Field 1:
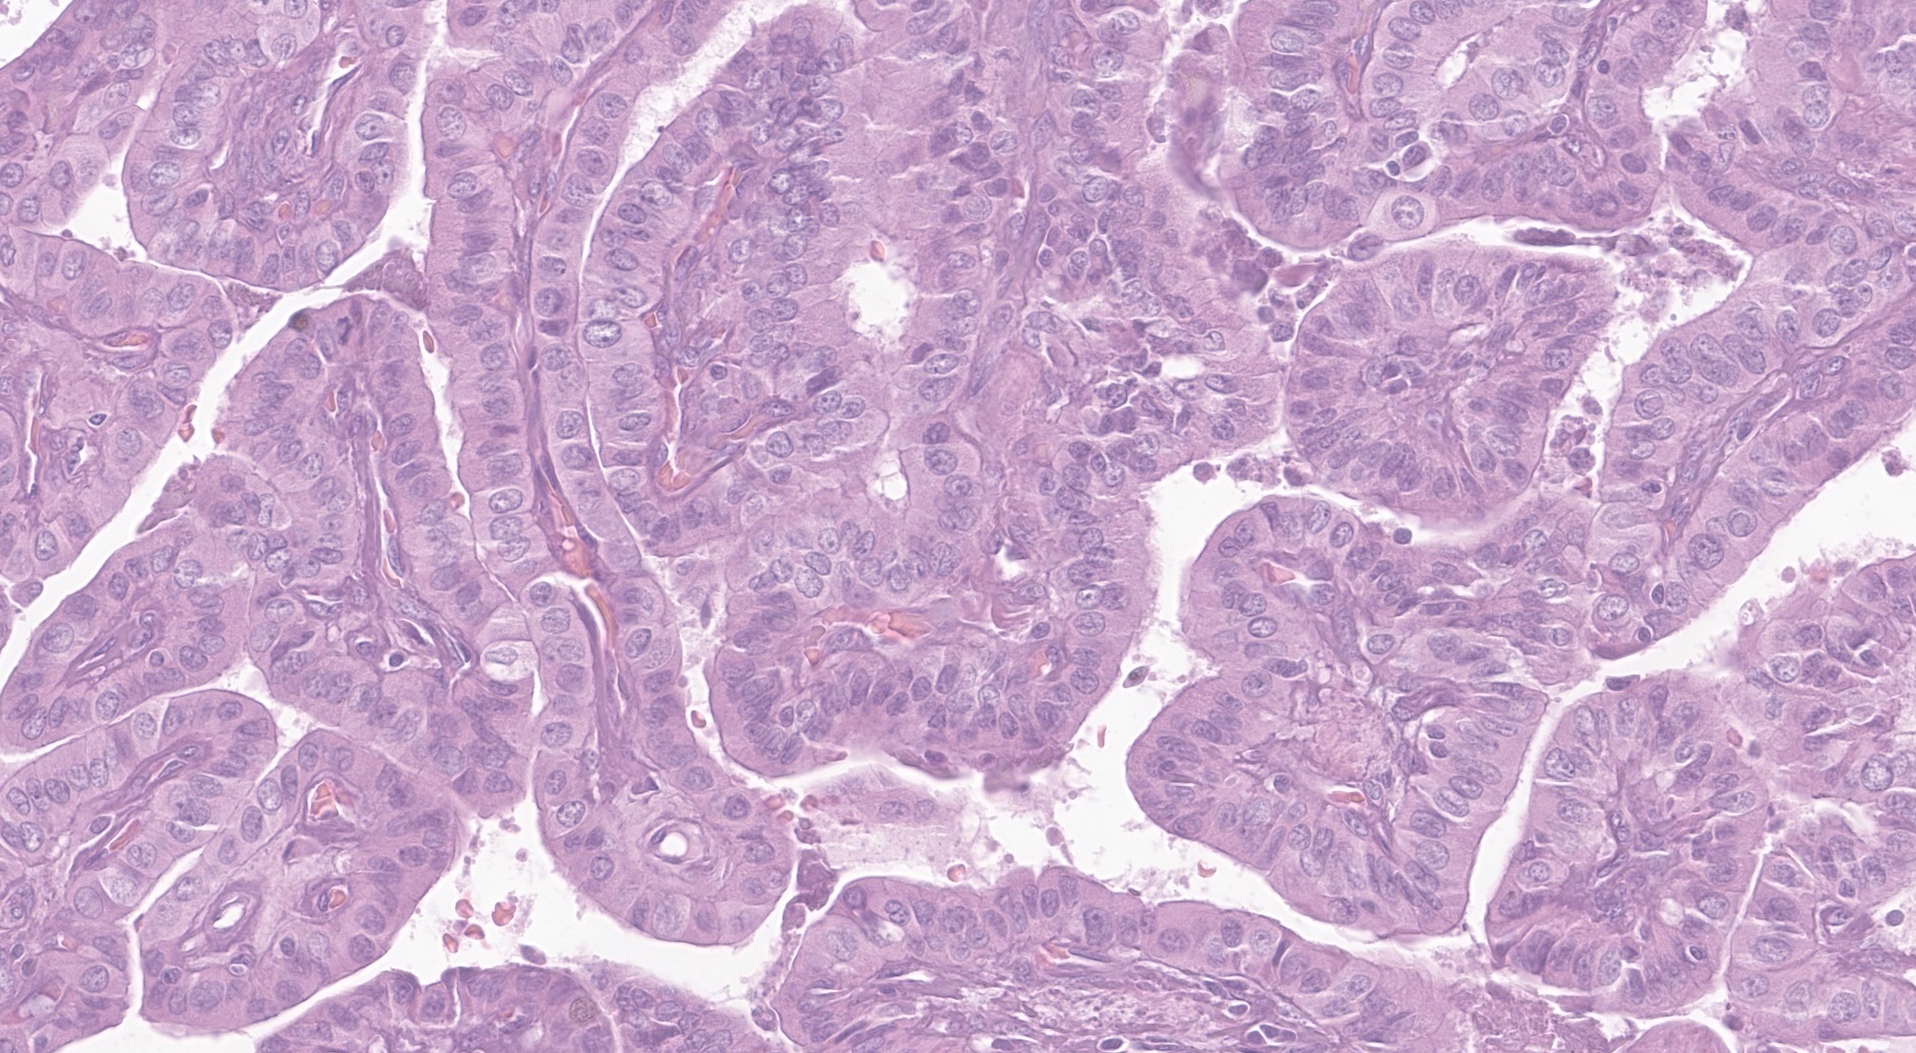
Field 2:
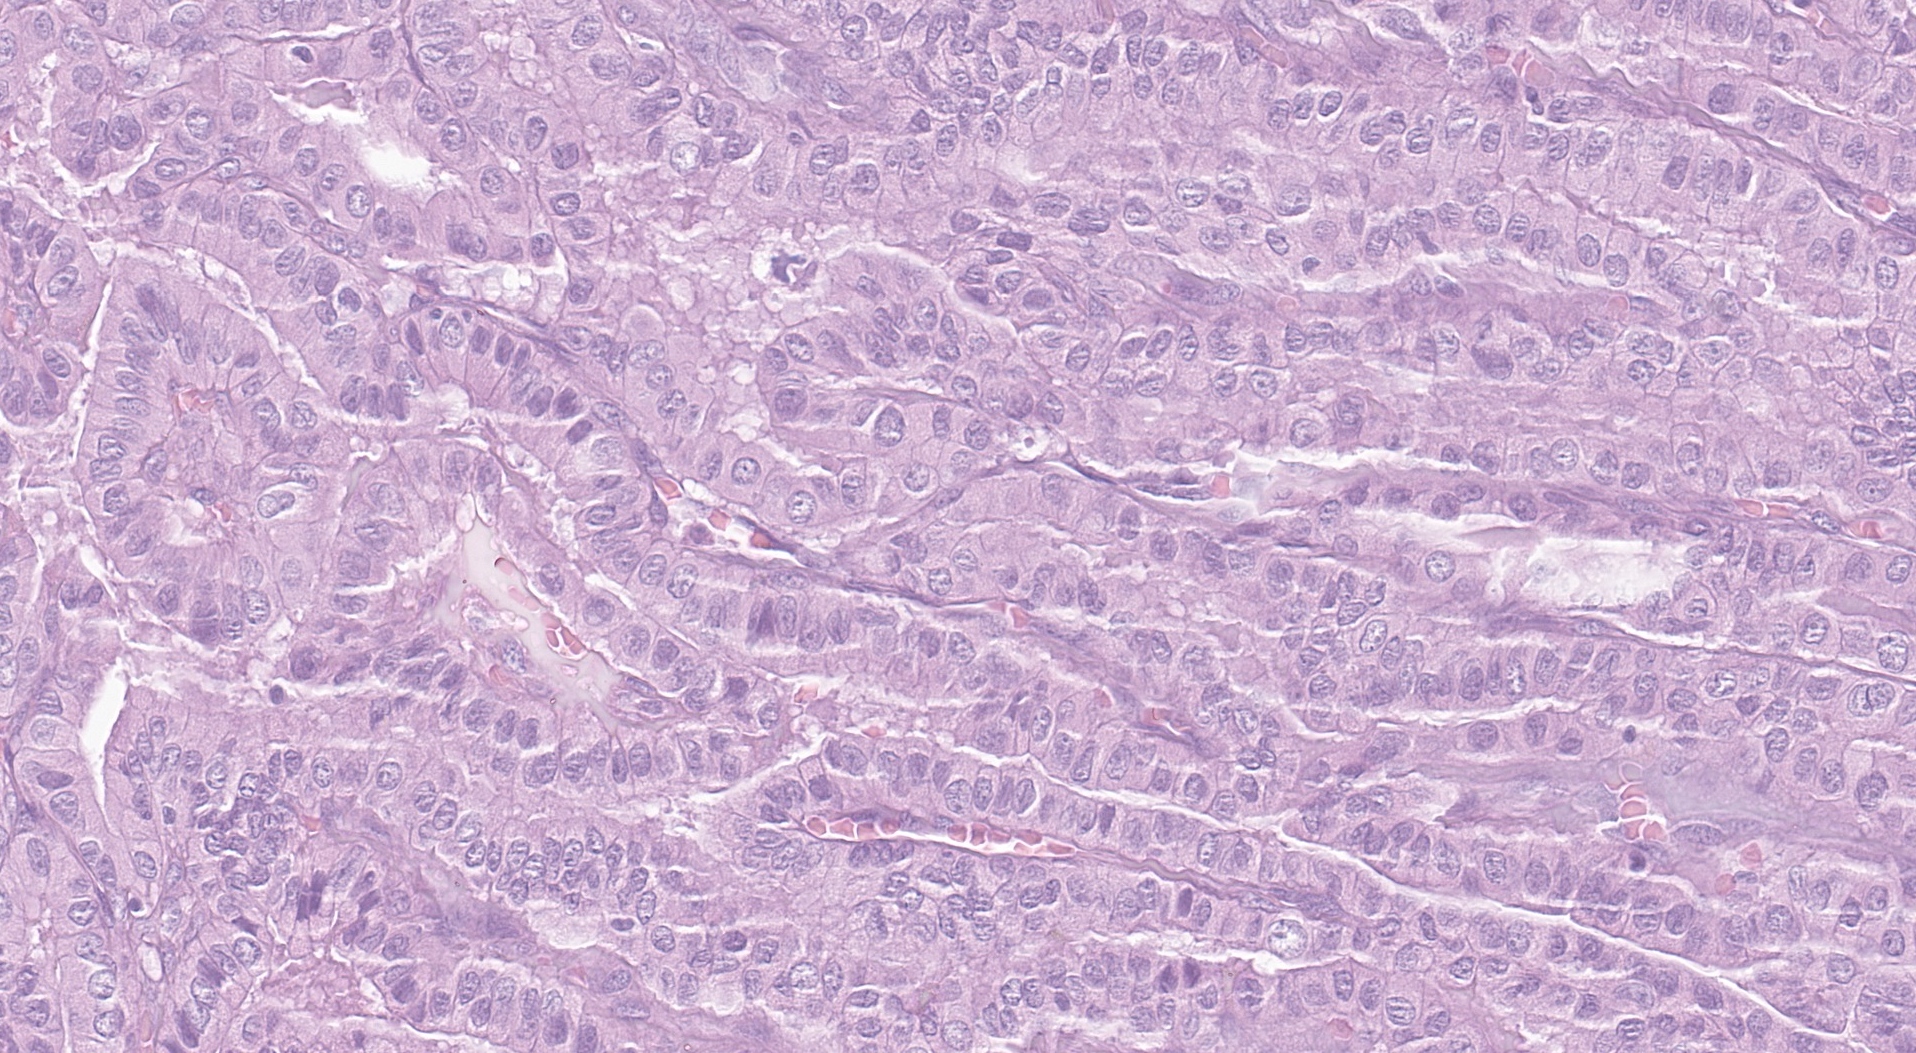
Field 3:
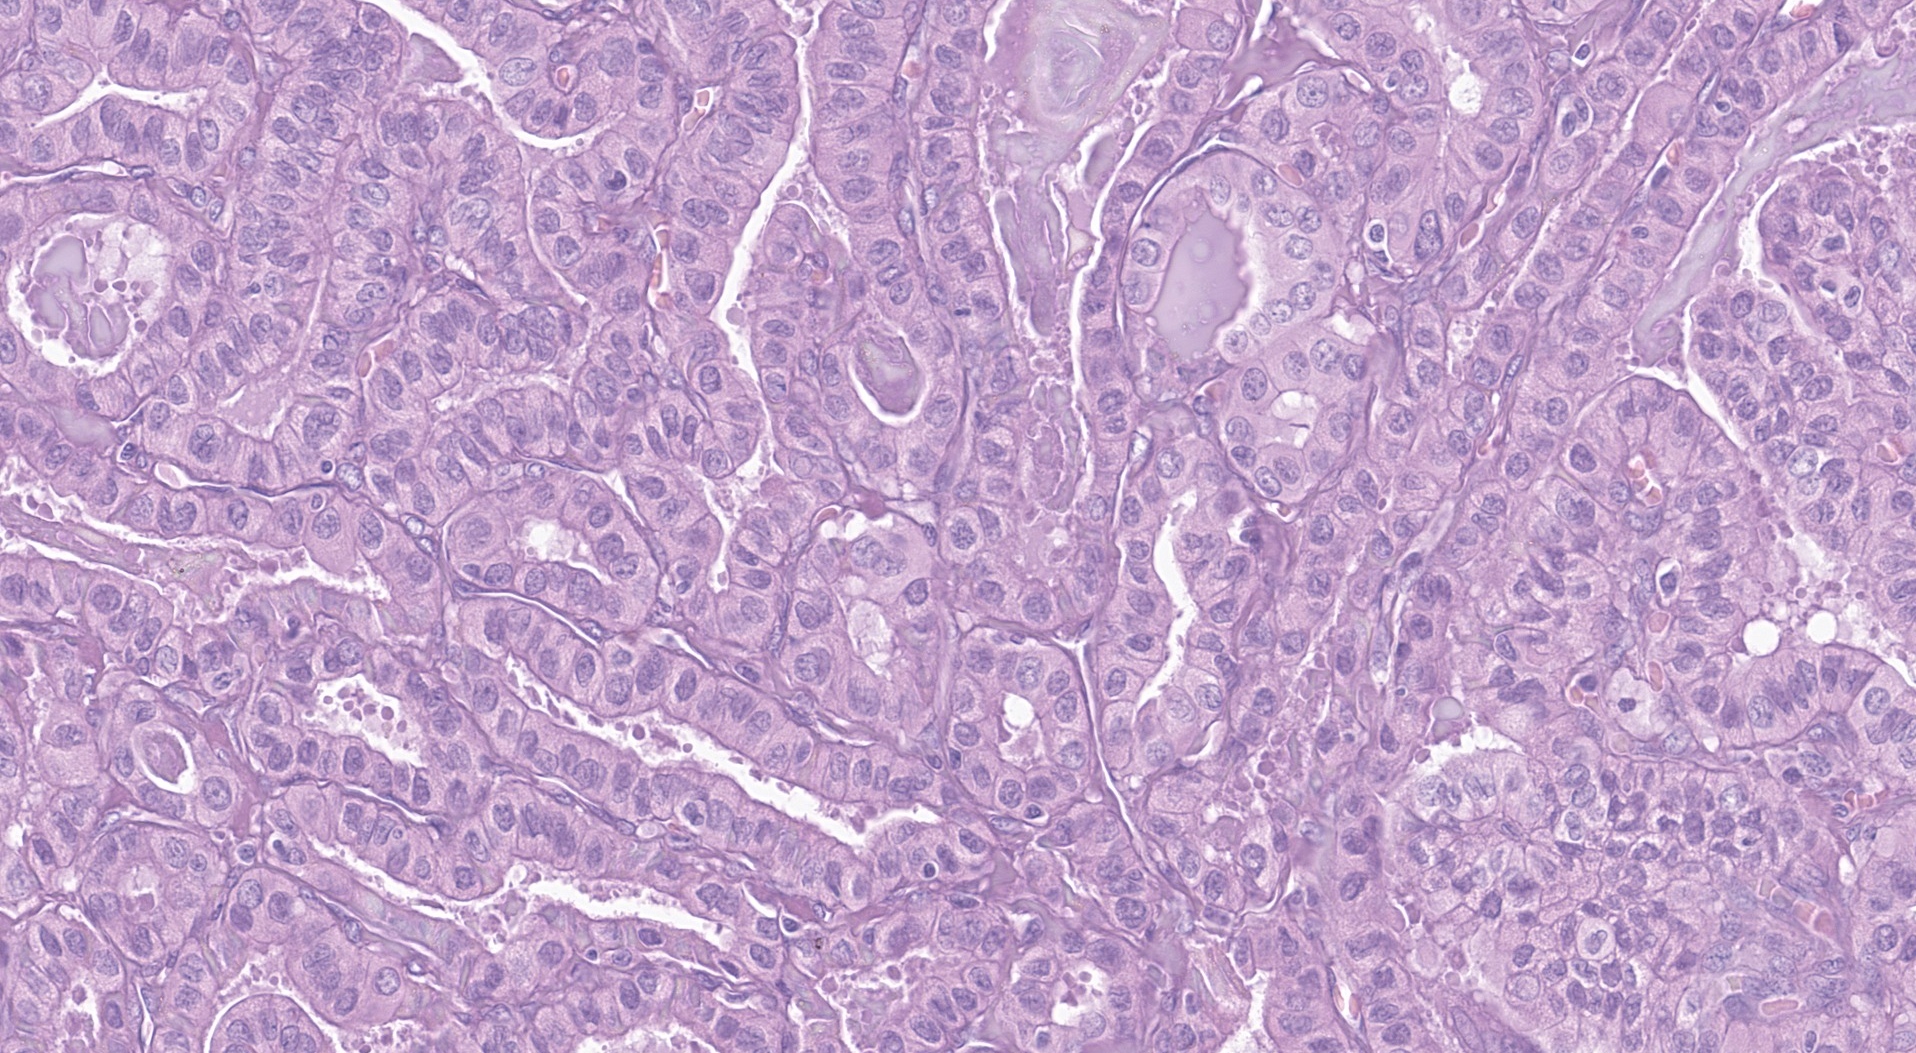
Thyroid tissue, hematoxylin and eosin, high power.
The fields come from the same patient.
Field 1: features of papillary thyroid carcinoma.
Field 2: features of papillary thyroid carcinoma.
Field 3: features of papillary thyroid carcinoma.